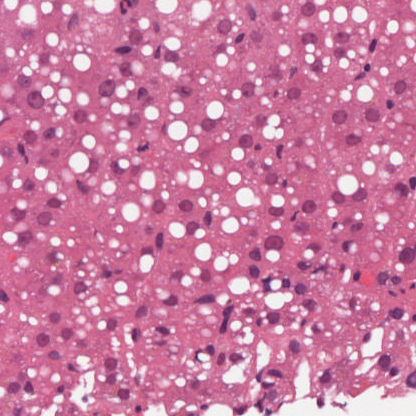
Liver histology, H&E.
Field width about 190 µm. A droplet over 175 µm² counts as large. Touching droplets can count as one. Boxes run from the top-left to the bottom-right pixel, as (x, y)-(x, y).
Fat droplets take up about 11% of the tissue in this field, only small droplets, about 230 in all.